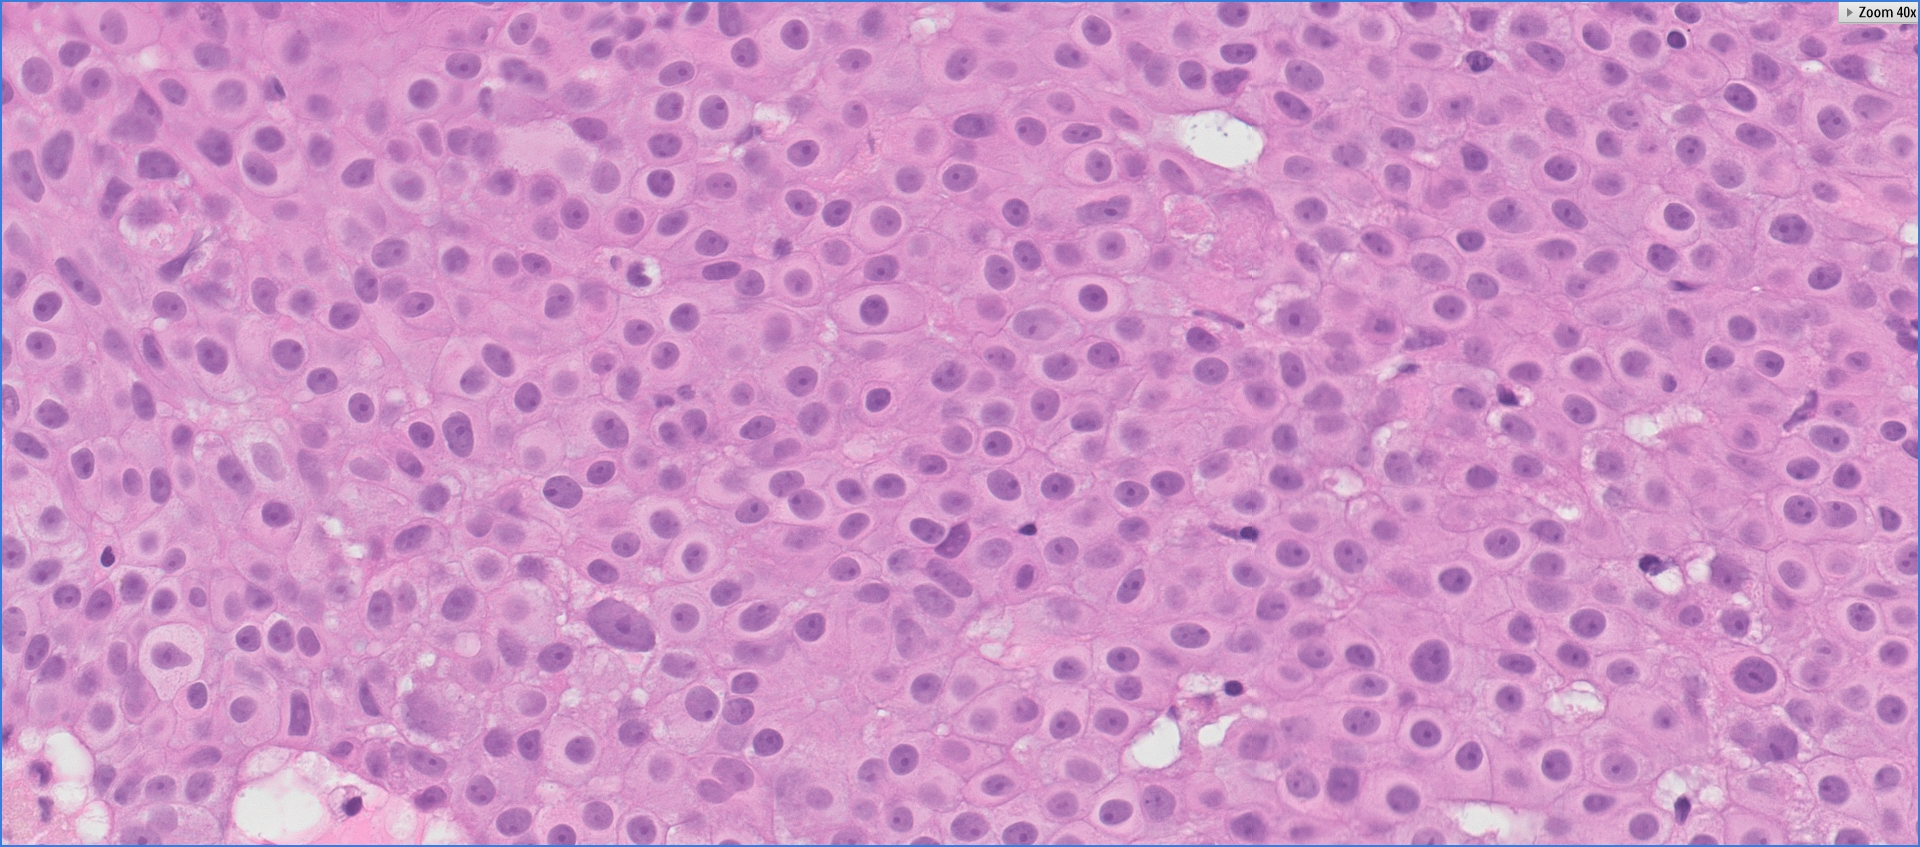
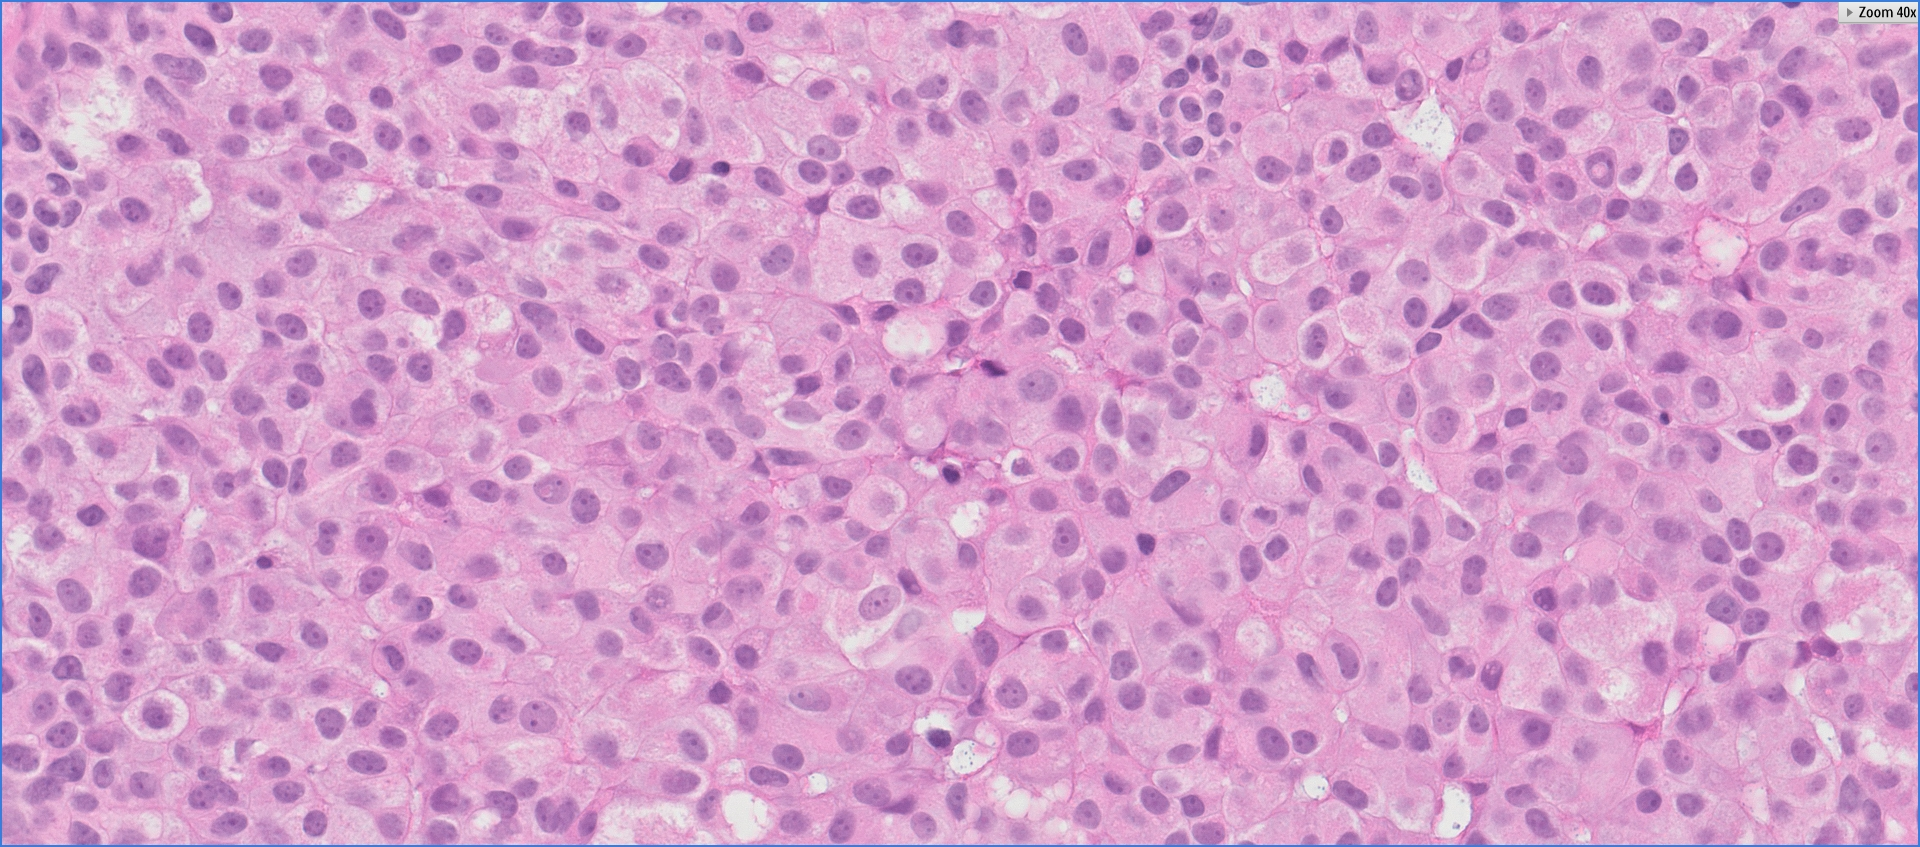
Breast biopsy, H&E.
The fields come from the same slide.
Intraductal lesion: ductal carcinoma in situ, intermediate grade.